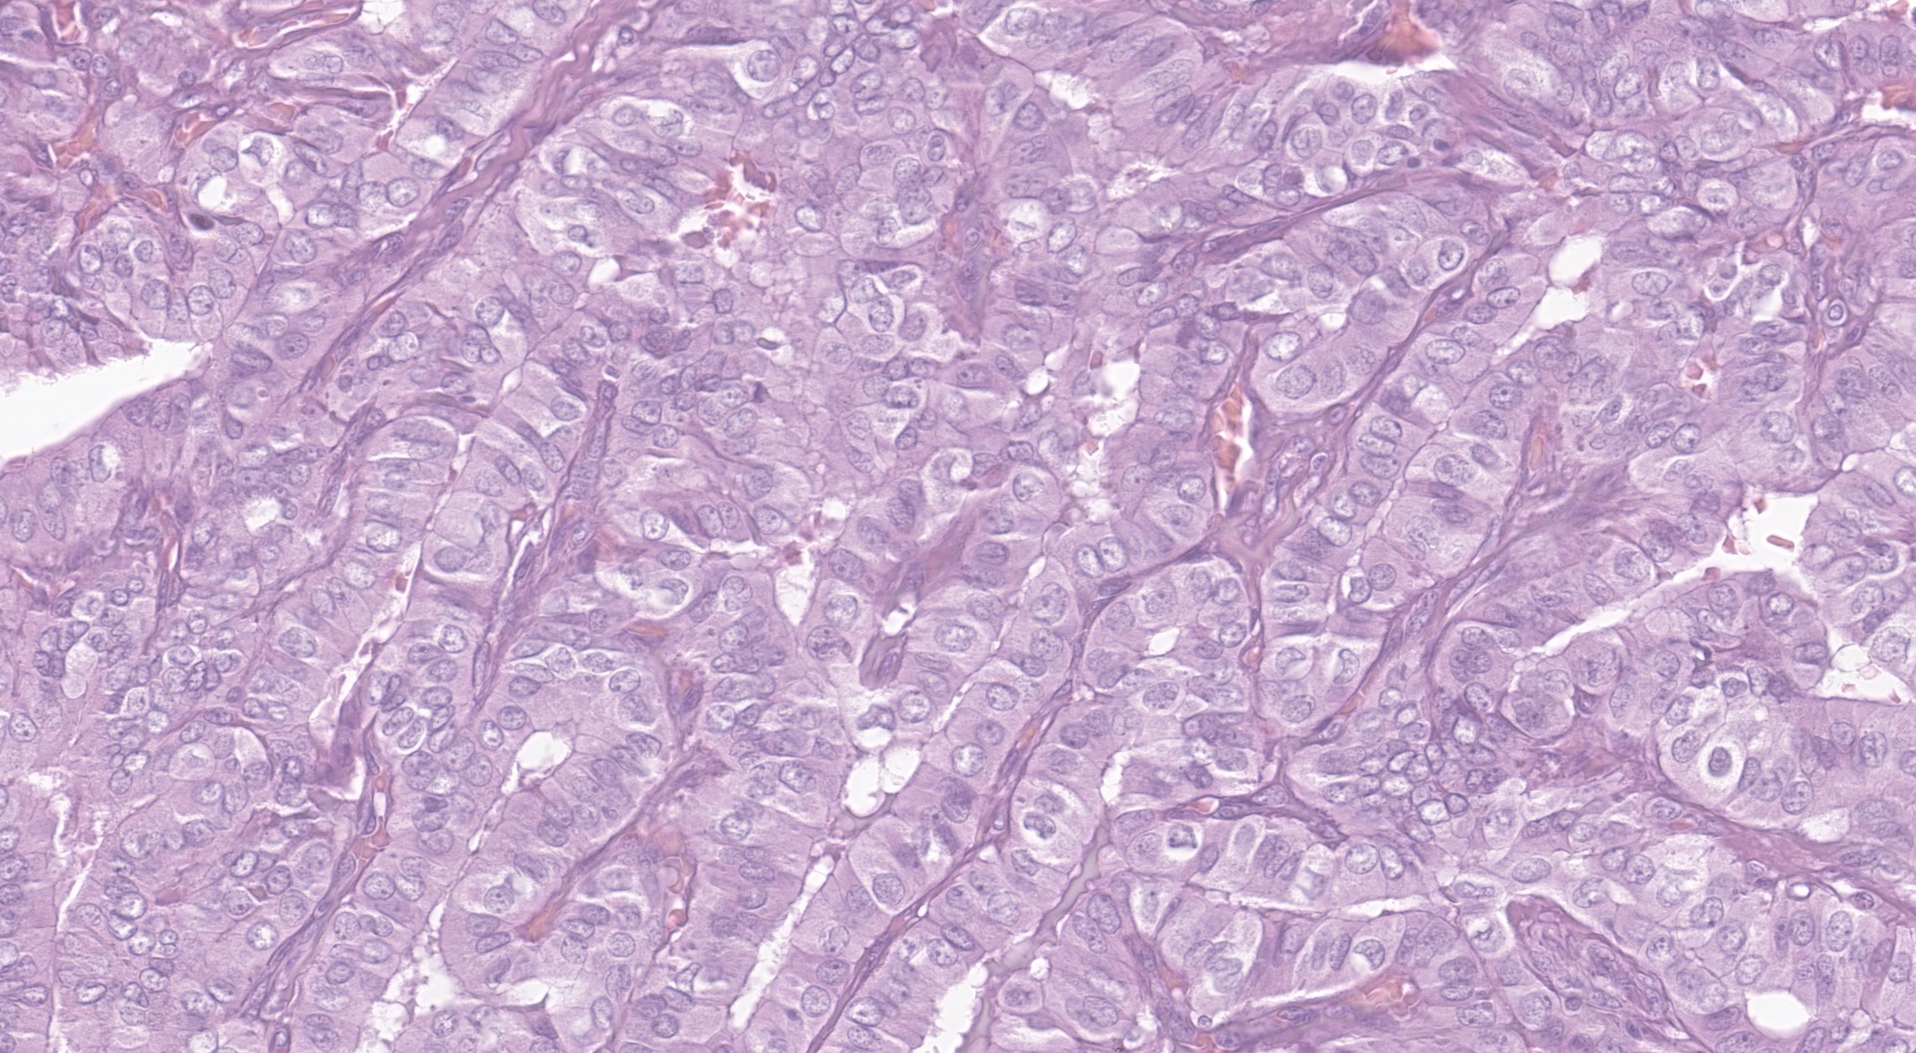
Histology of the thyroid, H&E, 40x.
Findings: features of papillary thyroid carcinoma.